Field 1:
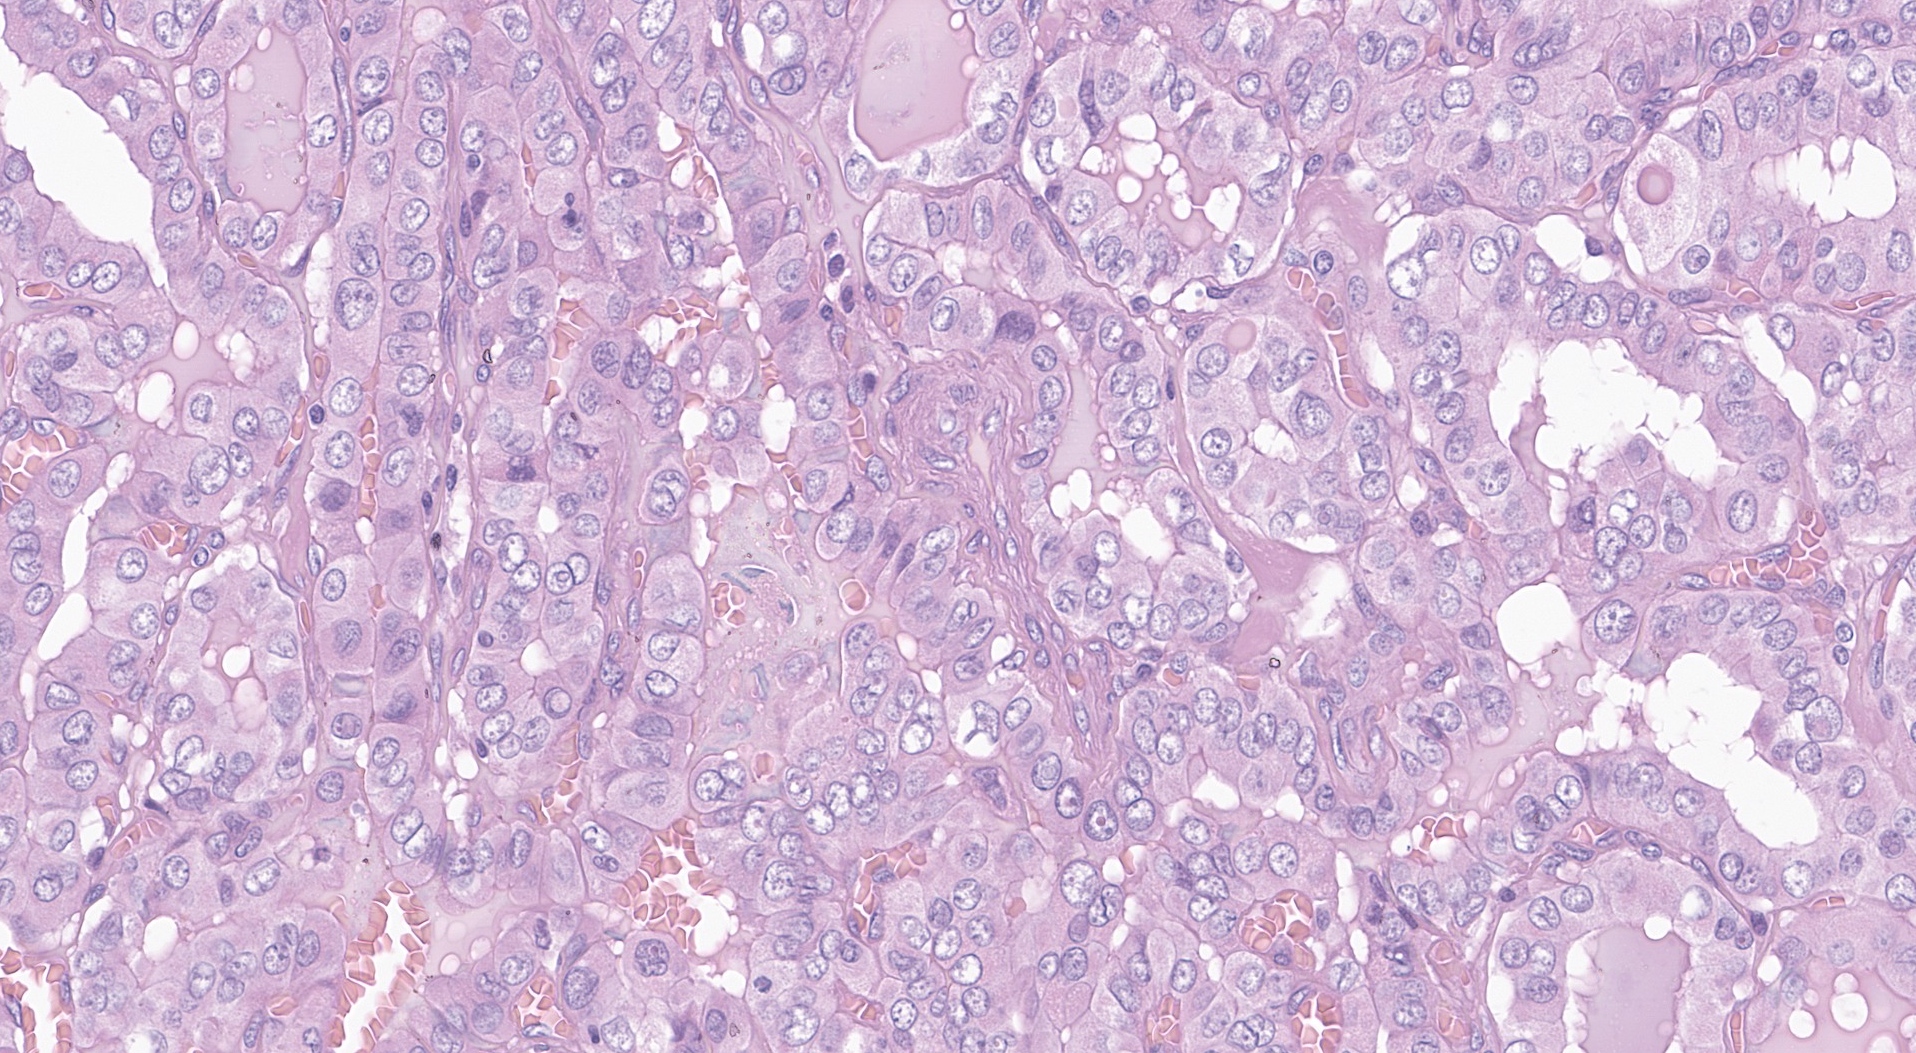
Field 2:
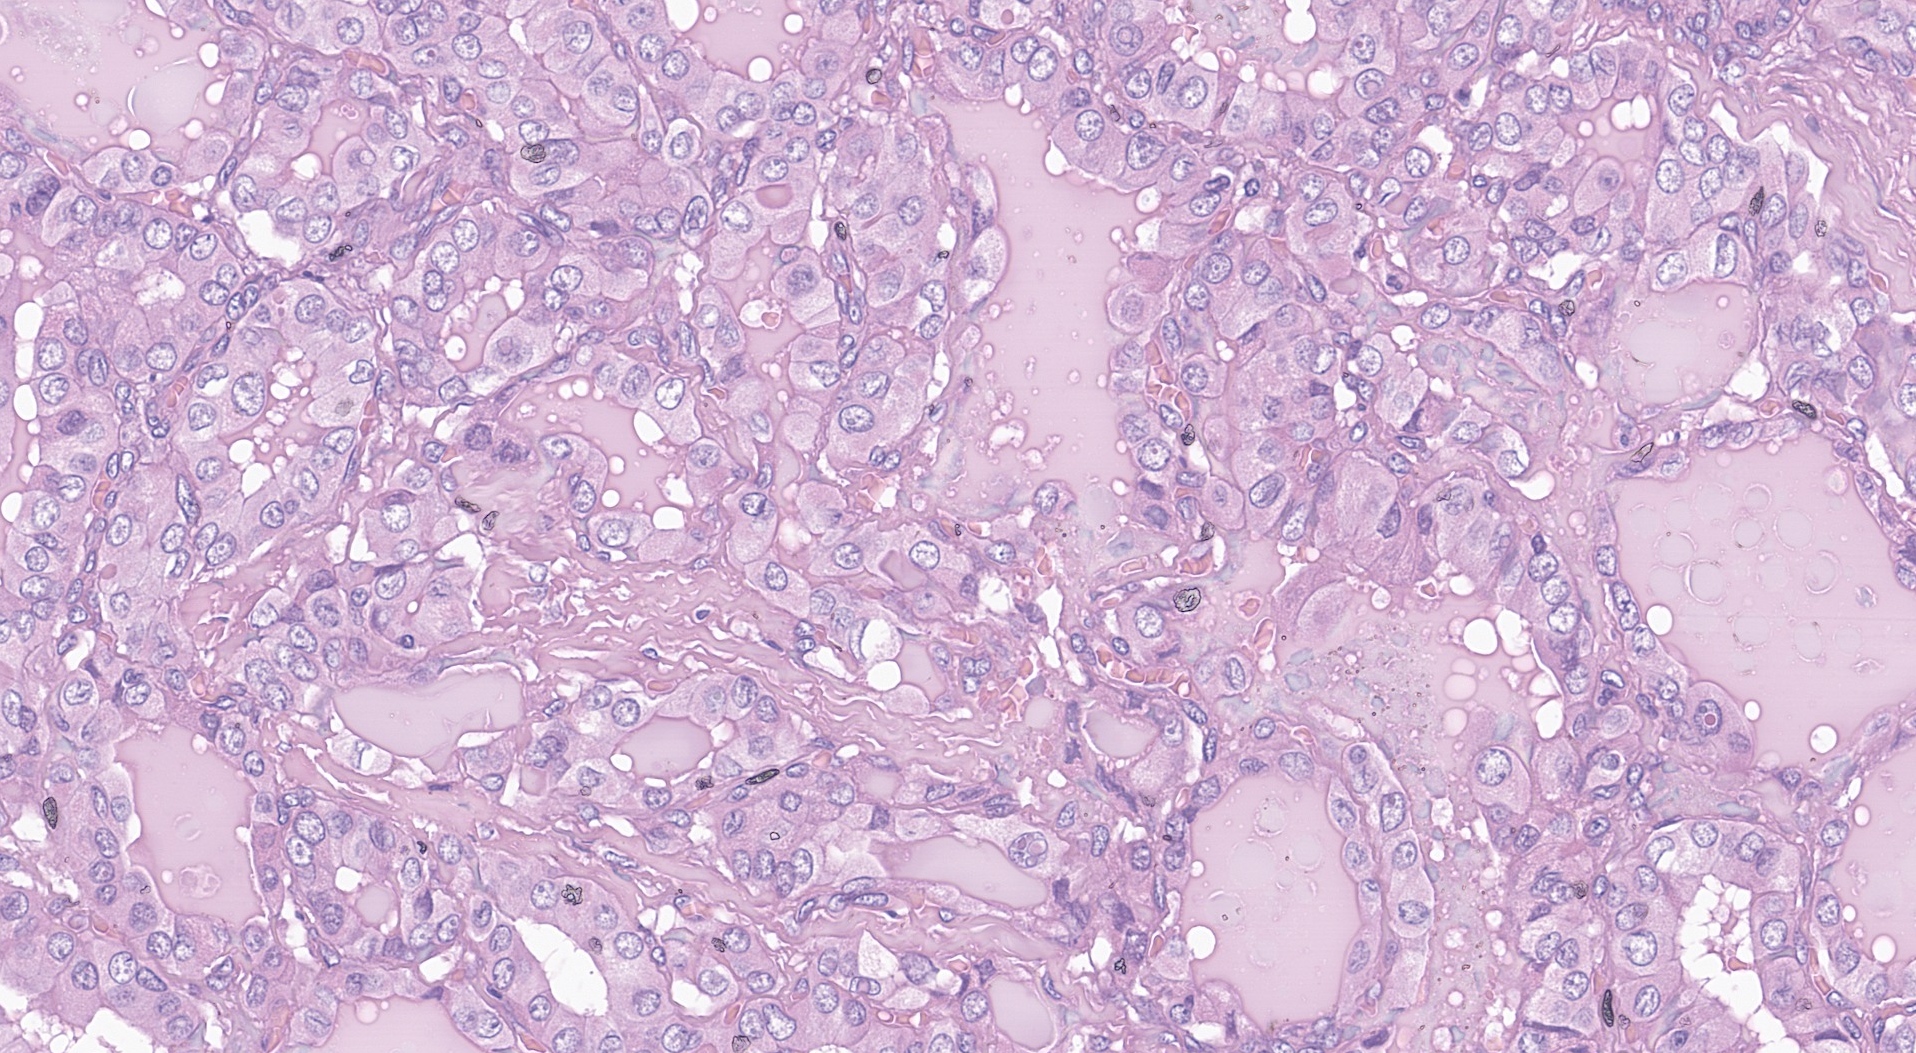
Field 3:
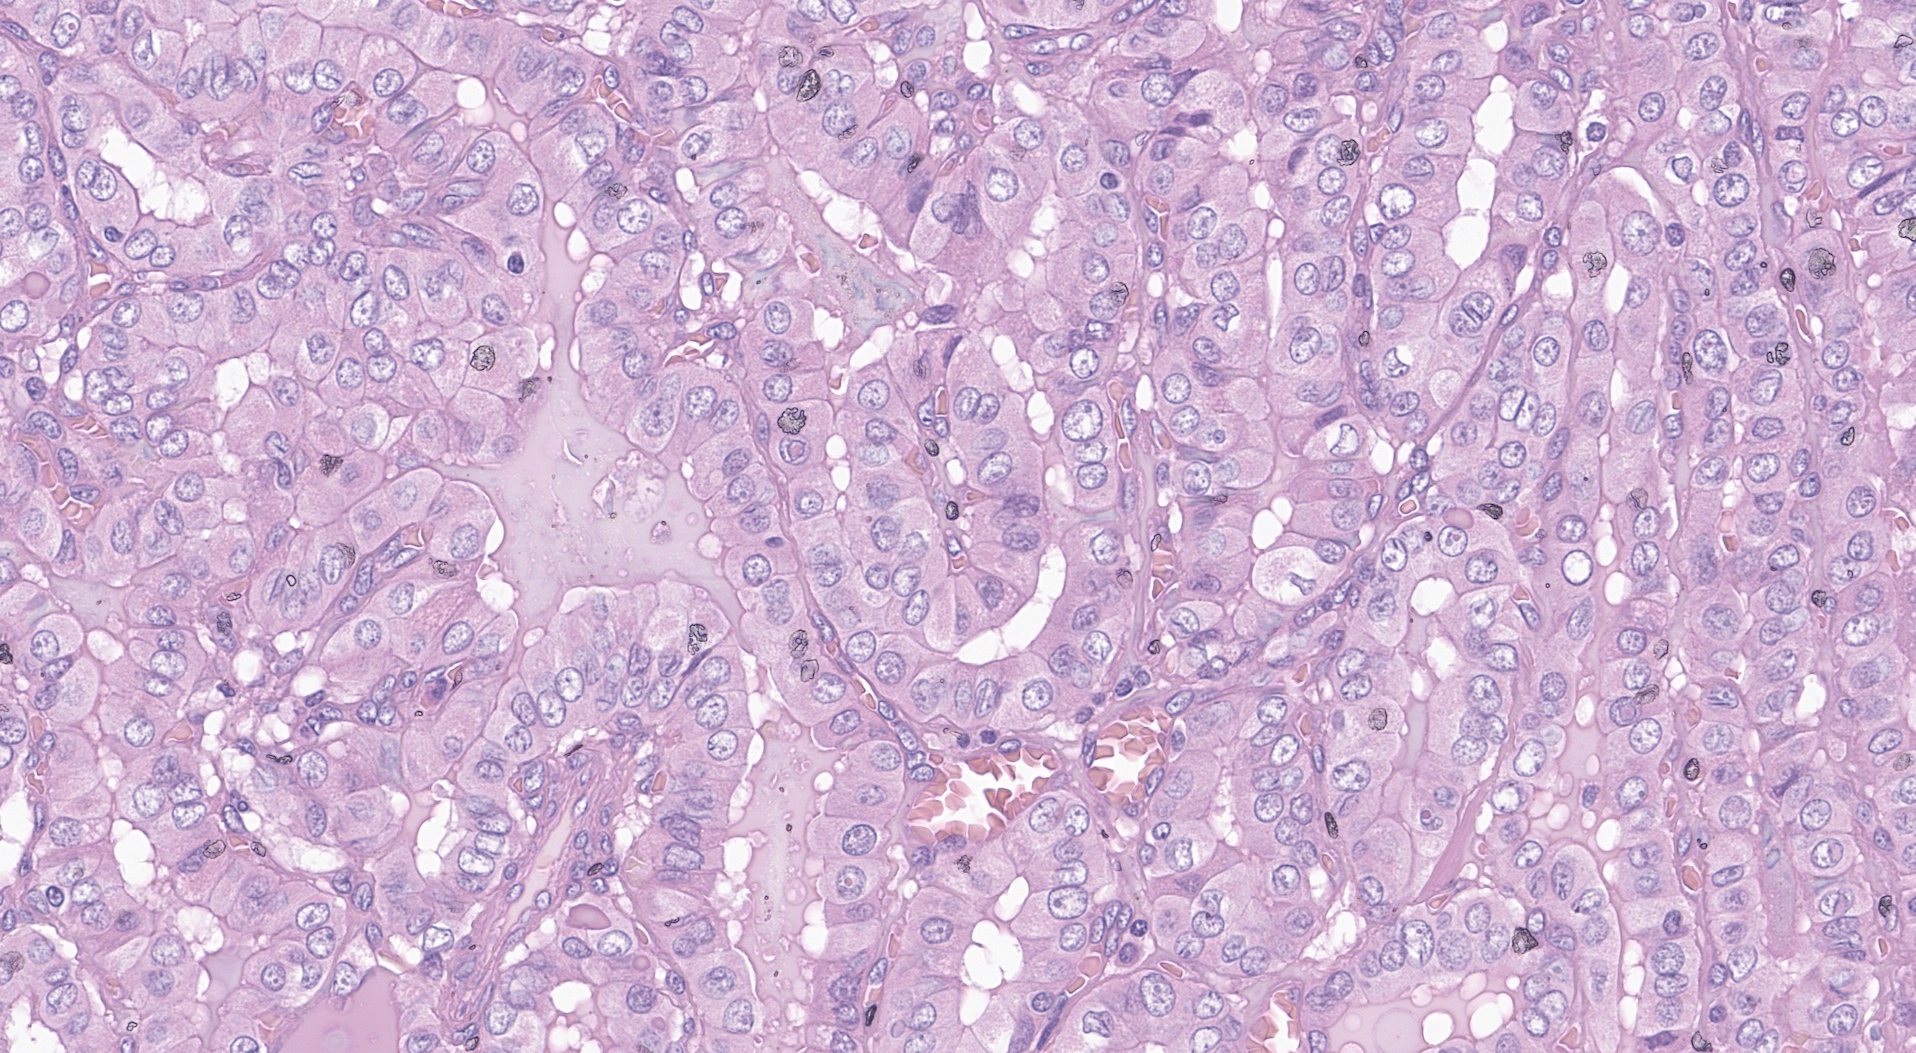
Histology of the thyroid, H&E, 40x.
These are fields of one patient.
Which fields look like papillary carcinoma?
Fields 1, 2 and 3.